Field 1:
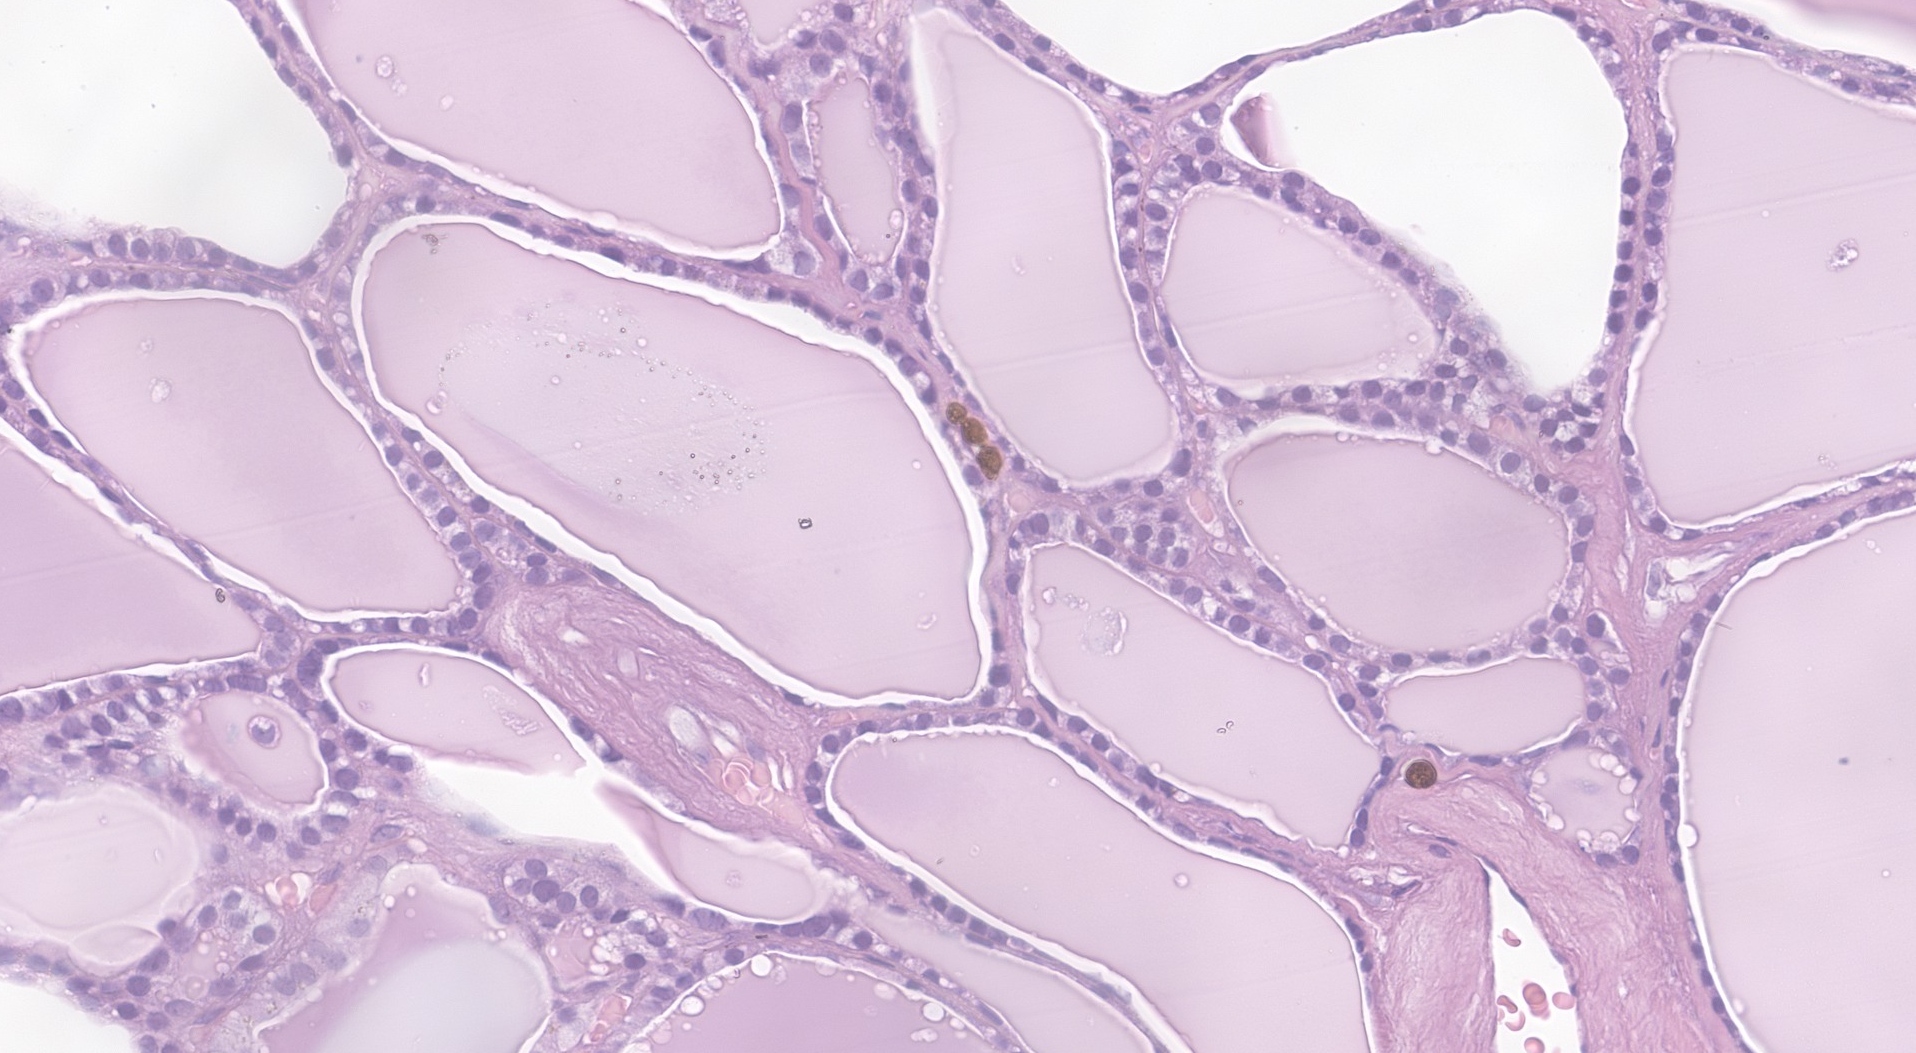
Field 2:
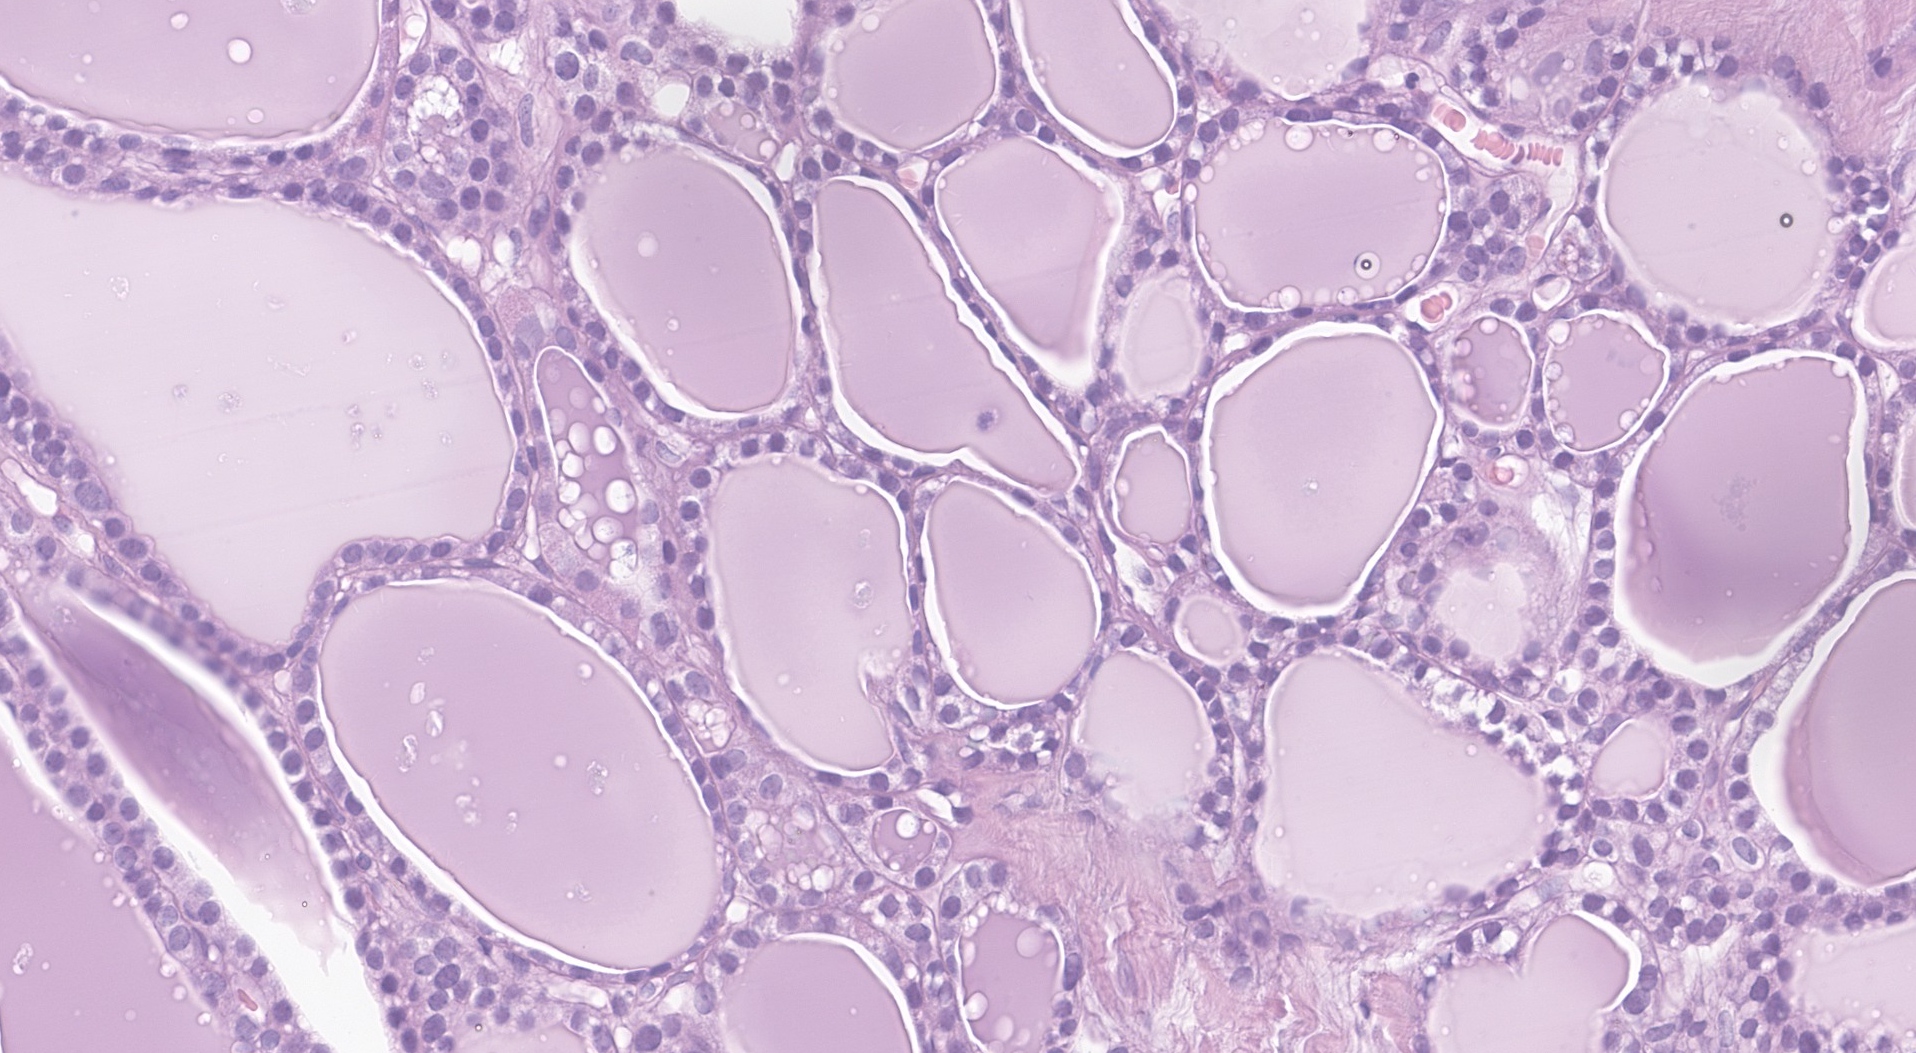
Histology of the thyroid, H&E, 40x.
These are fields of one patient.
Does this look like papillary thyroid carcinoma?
No. There are no features of papillary thyroid carcinoma.